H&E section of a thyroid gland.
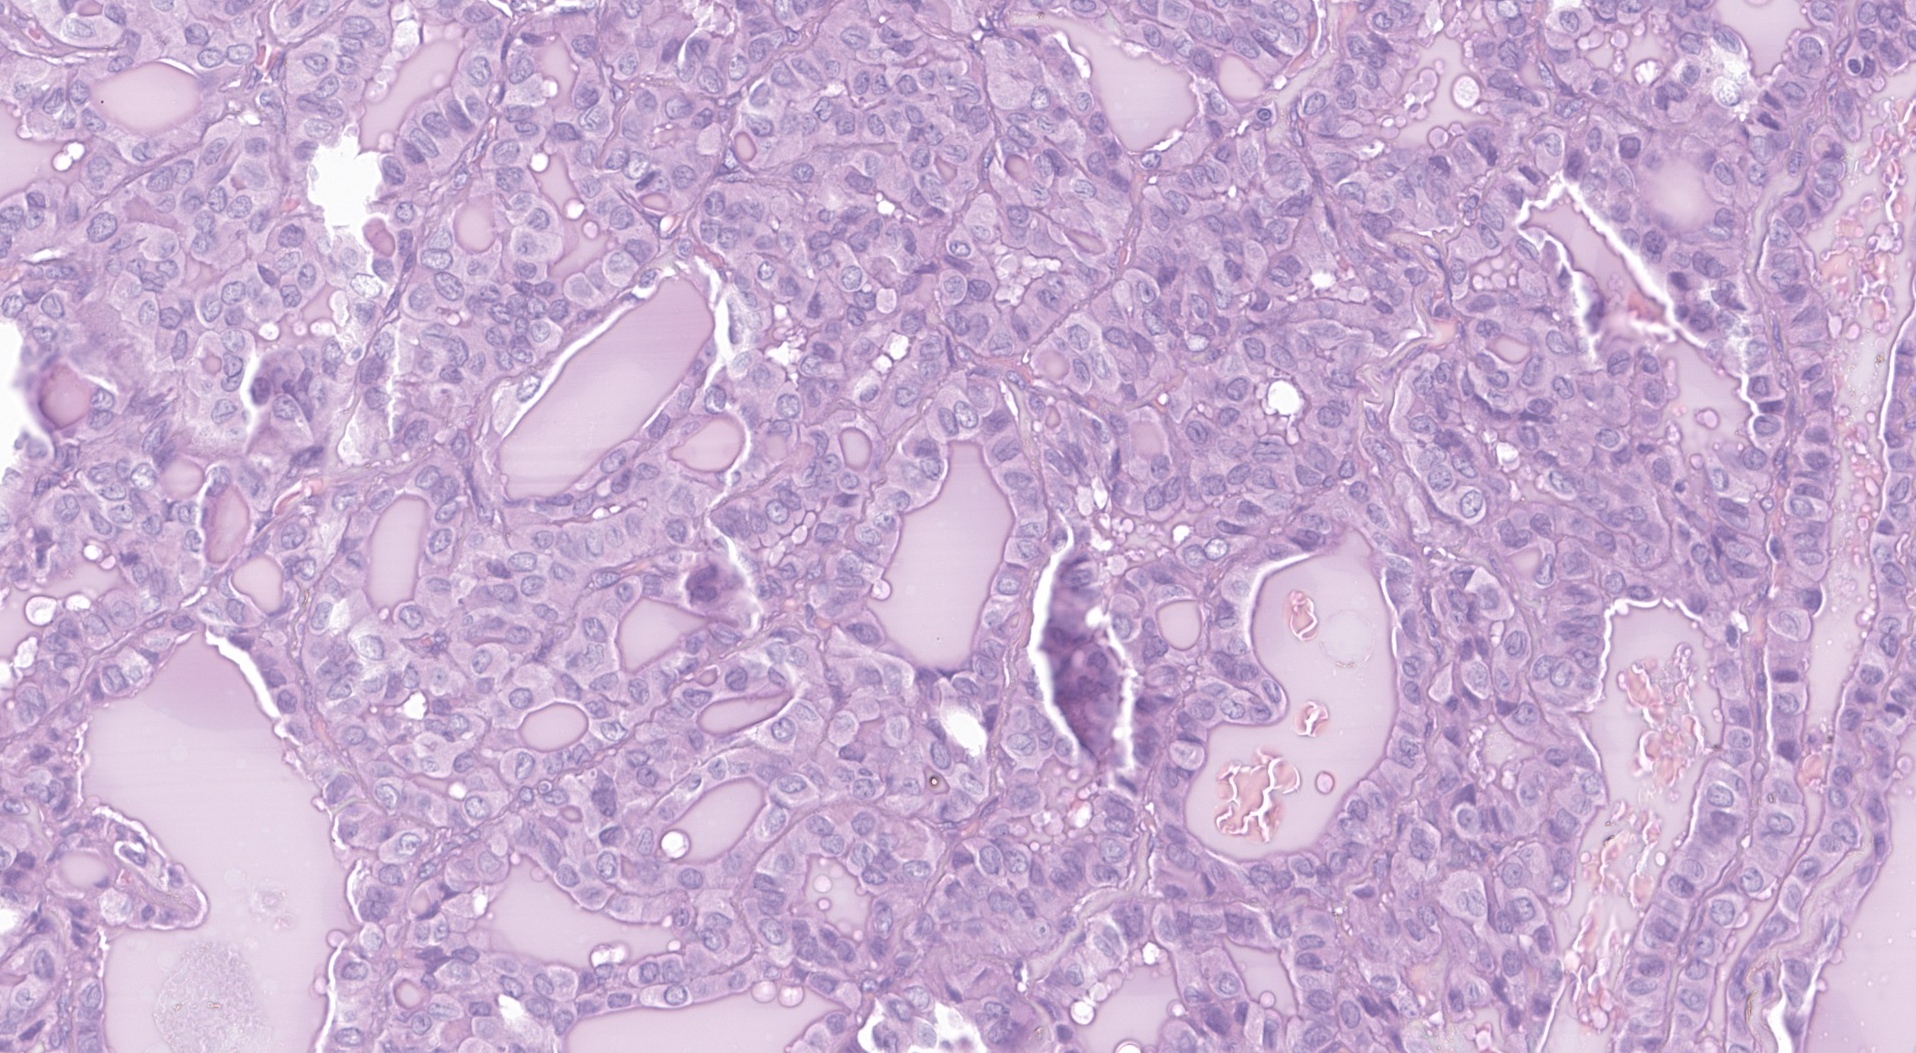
Findings: features of papillary thyroid carcinoma (PTC).